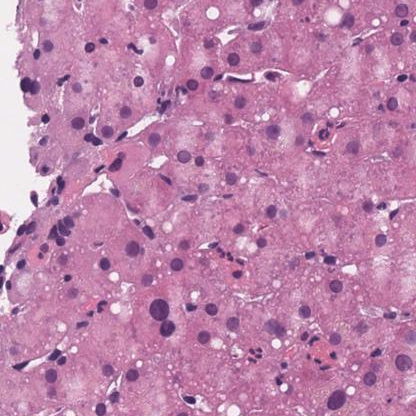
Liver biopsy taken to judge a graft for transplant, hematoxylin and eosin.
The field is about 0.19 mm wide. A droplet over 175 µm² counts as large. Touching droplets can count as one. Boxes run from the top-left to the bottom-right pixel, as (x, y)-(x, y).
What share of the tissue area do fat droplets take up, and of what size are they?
About 1.9%.
Only small droplets, about 75 in all.